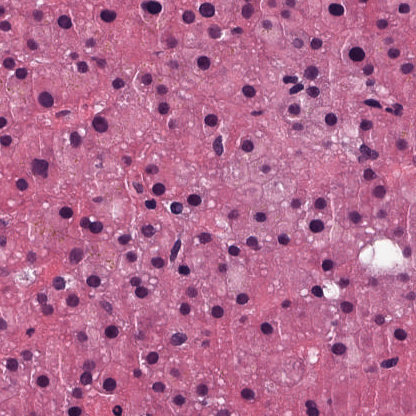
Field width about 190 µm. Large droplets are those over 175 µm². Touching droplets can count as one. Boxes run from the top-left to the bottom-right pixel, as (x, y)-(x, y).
Liver histology, H&E.
Fat droplets take up about 0.8% of the tissue in this field, only small droplets, about 25 in all.